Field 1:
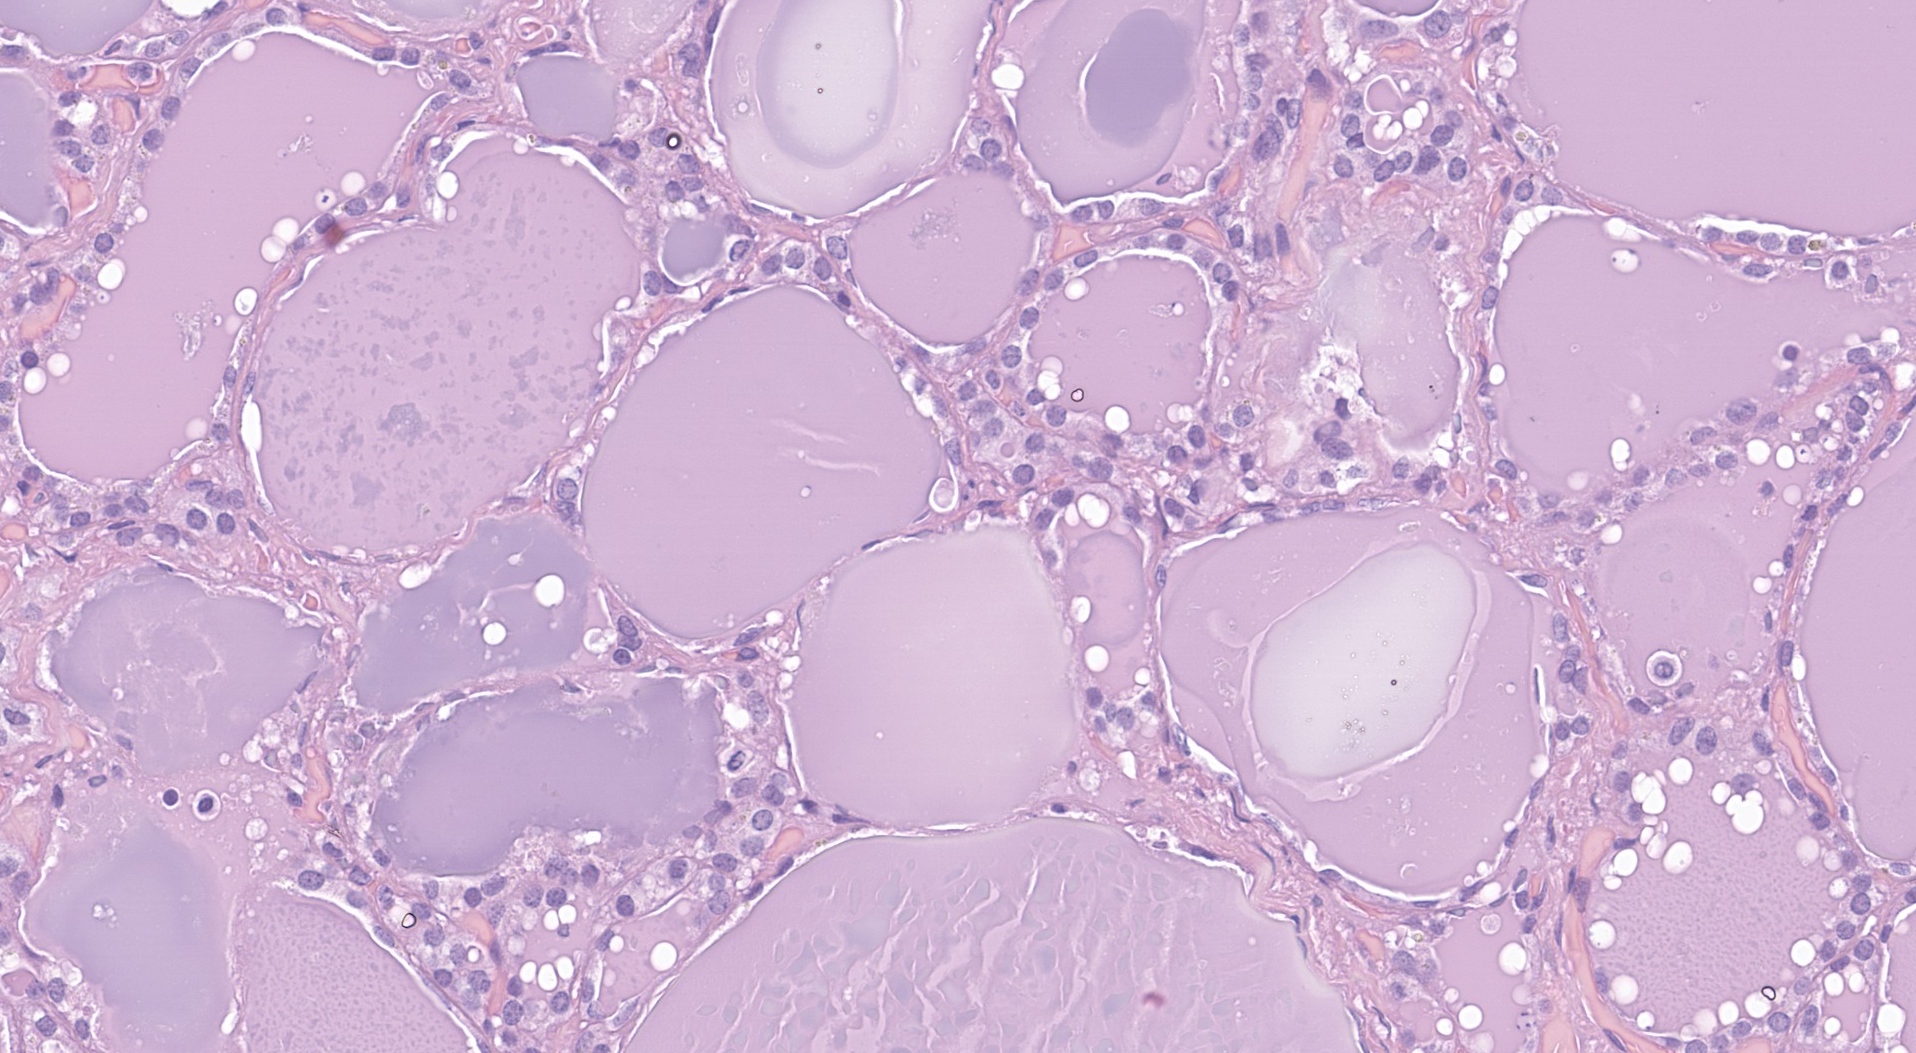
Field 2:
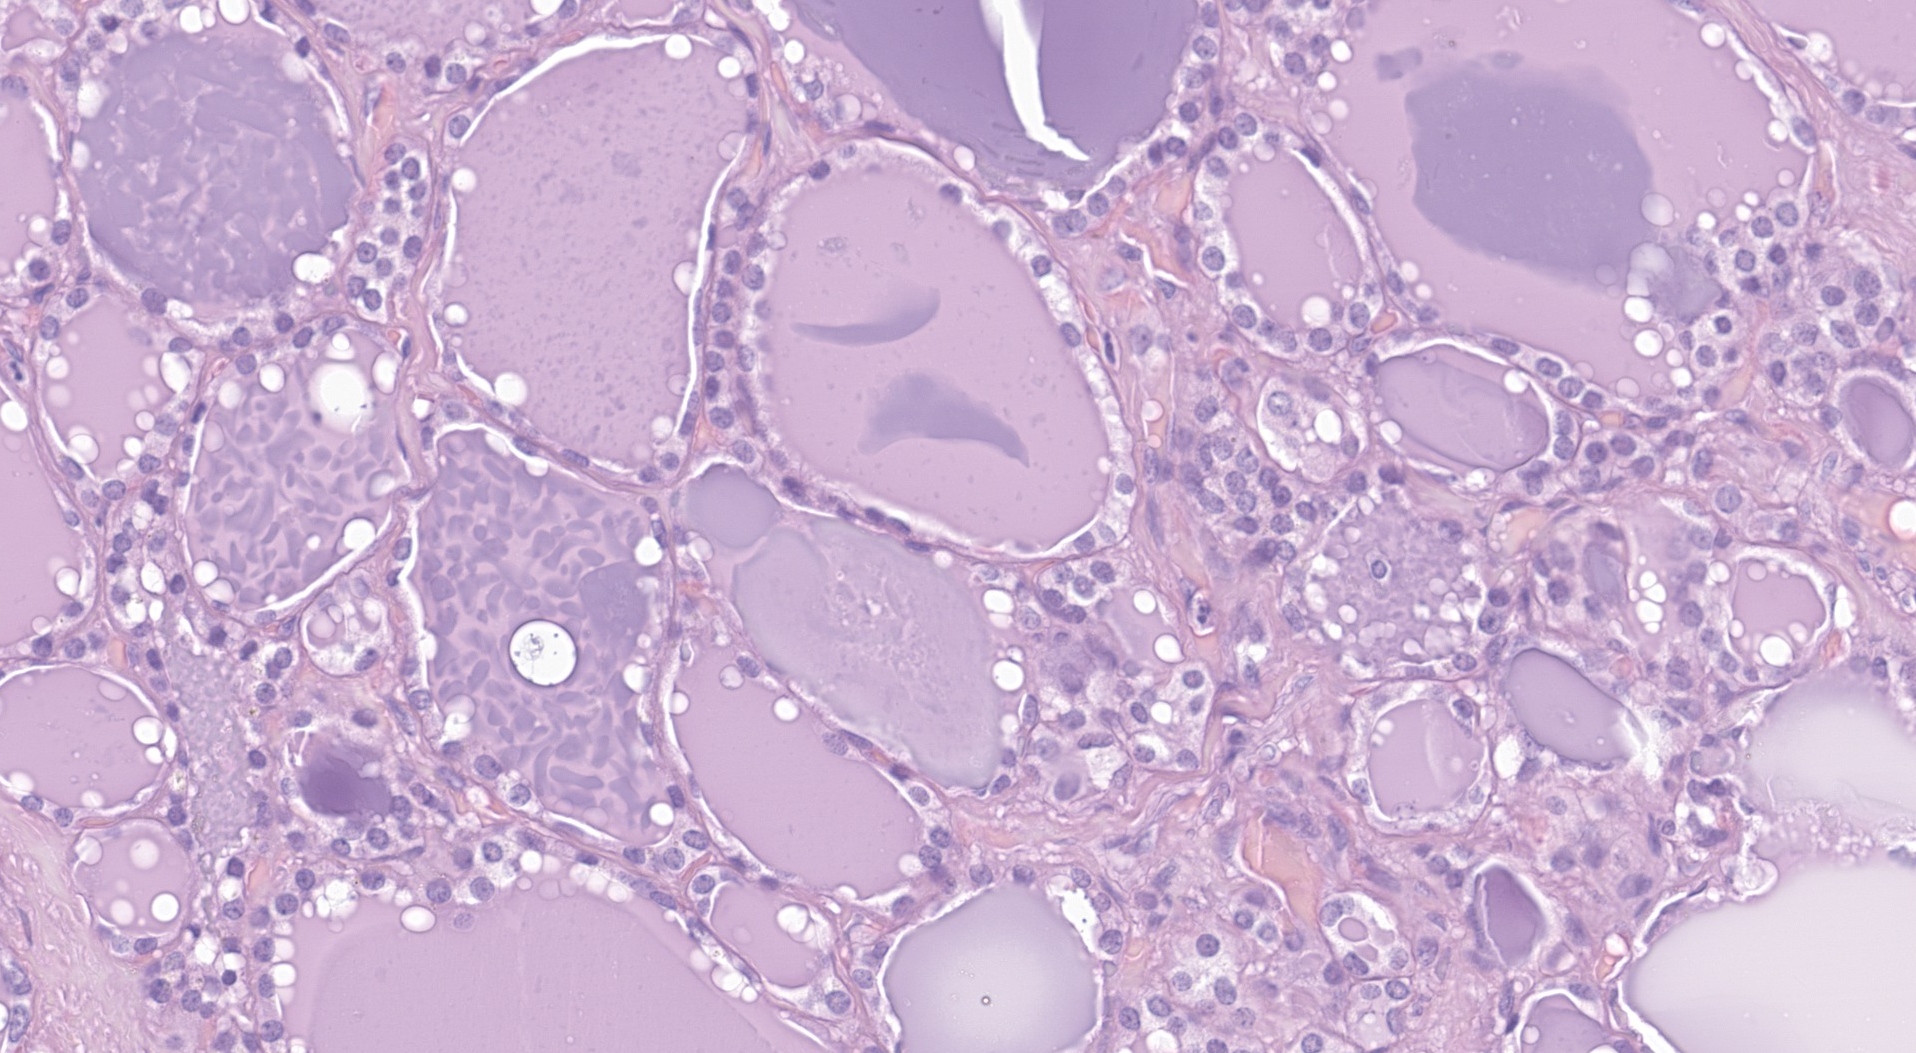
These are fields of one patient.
Thyroid, H&E.
This thyroid tissue does not look like papillary carcinoma.